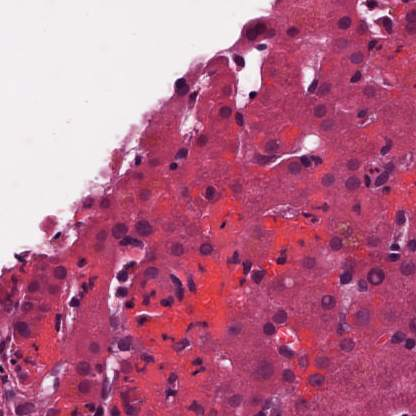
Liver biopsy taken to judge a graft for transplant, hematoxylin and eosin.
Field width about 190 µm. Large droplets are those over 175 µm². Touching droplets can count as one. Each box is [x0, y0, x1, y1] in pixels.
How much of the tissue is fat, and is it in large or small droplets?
Under 0.5%.
Only small droplets, 2 in all.